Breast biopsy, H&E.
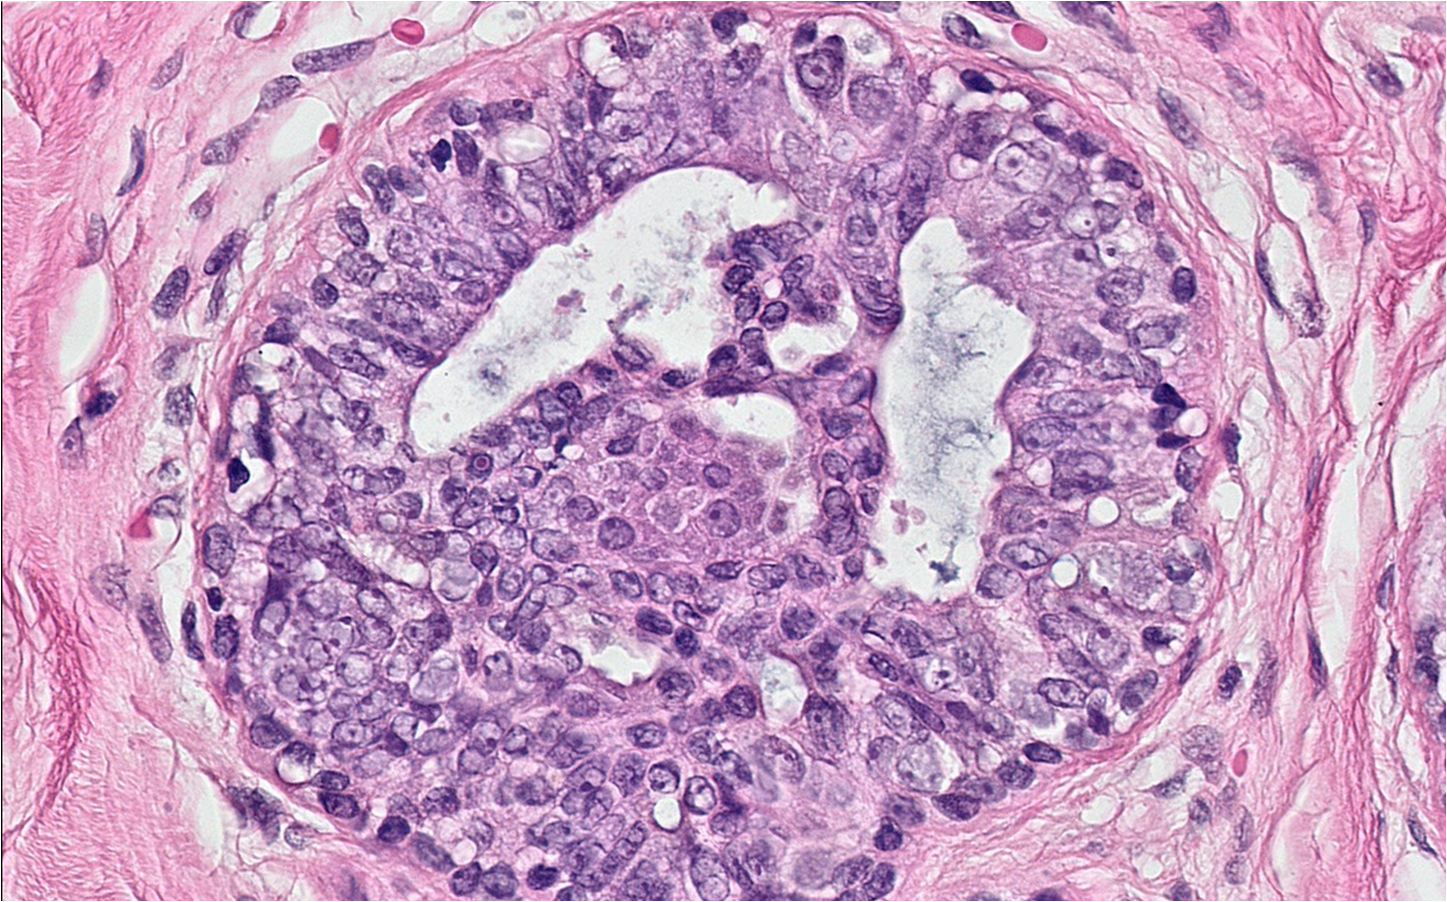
Intraductal lesion: usual ductal hyperplasia (UDH).